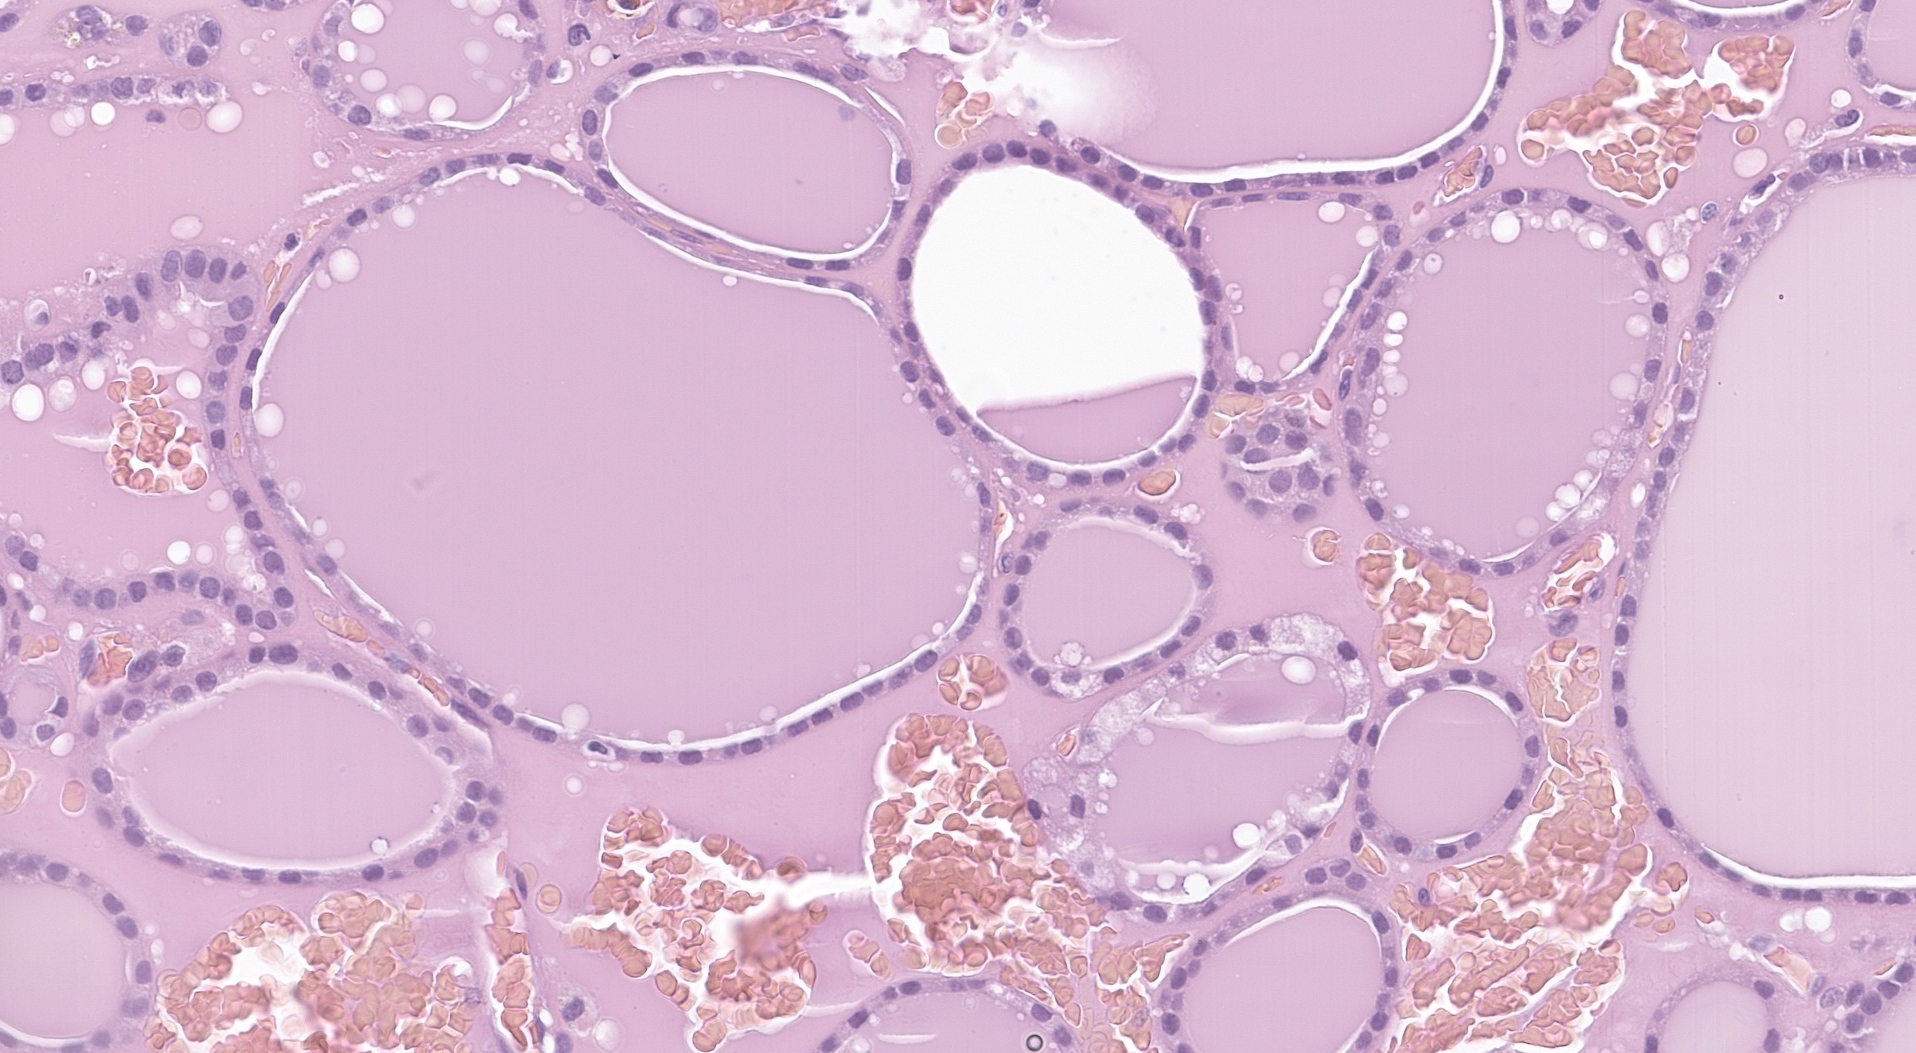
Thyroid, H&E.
Impression: thyroid tissue without features of papillary carcinoma.